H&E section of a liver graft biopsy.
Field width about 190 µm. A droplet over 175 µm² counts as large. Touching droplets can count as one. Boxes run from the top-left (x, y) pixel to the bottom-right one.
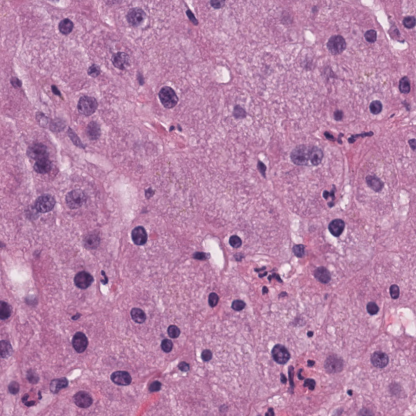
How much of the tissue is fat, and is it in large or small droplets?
Under 0.5%.
A single small droplet.